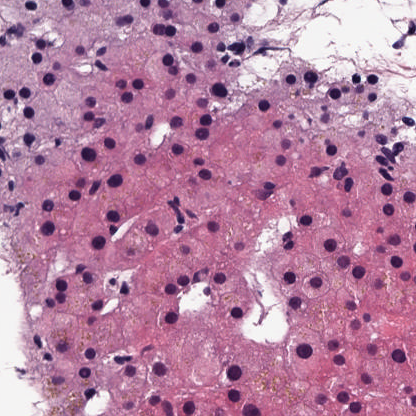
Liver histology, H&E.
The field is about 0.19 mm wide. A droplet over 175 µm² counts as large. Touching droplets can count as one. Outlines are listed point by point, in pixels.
Steatosis: under 0.5% of the tissue area
Pattern: a single small droplet
Droplets: 1 small droplet